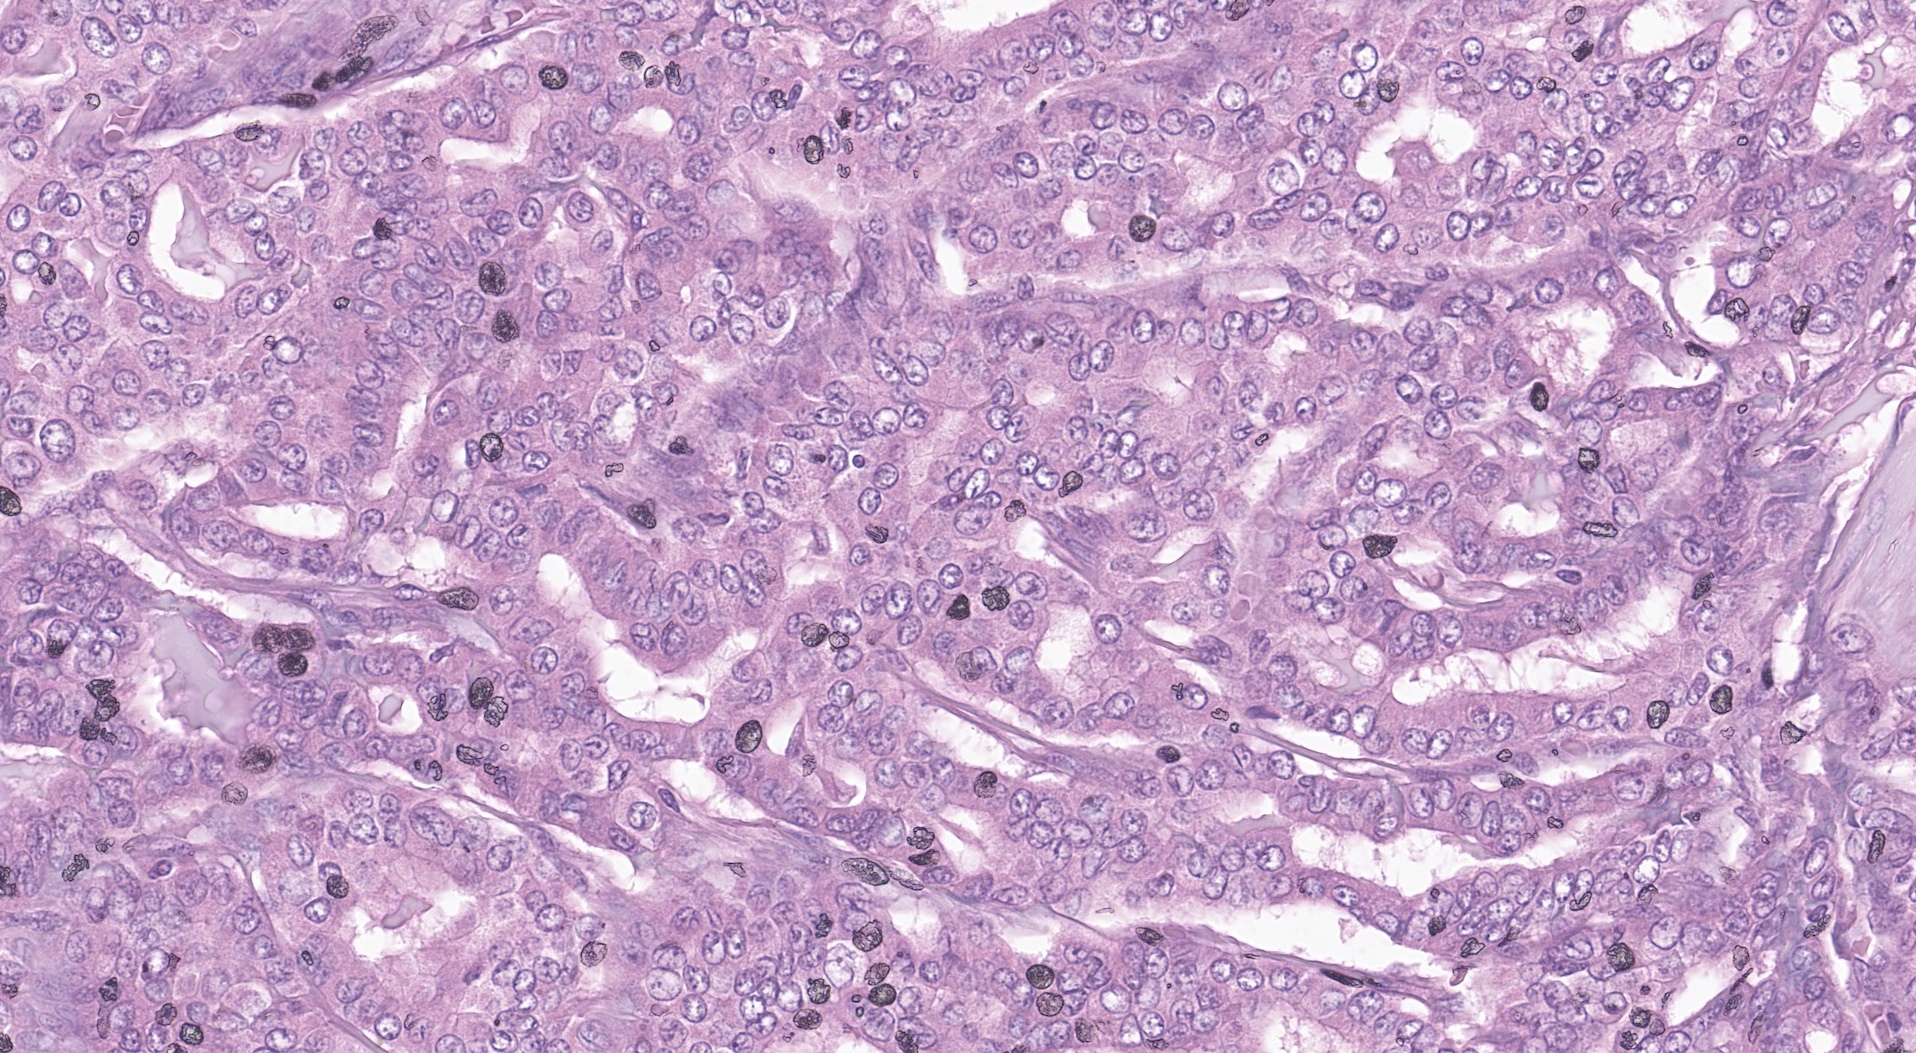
Thyroid, H&E.
The findings are consistent with papillary carcinoma of the thyroid.